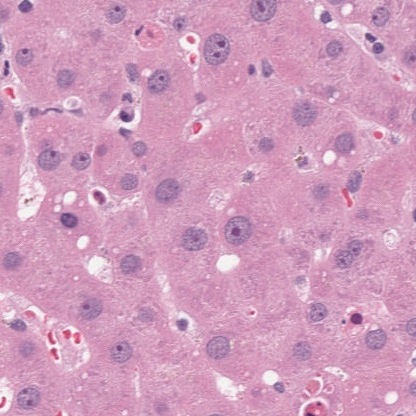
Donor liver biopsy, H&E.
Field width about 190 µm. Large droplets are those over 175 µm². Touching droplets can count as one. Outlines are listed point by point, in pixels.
Fat droplets take up about 1% of the tissue in this field, only small droplets, about 30 in all.